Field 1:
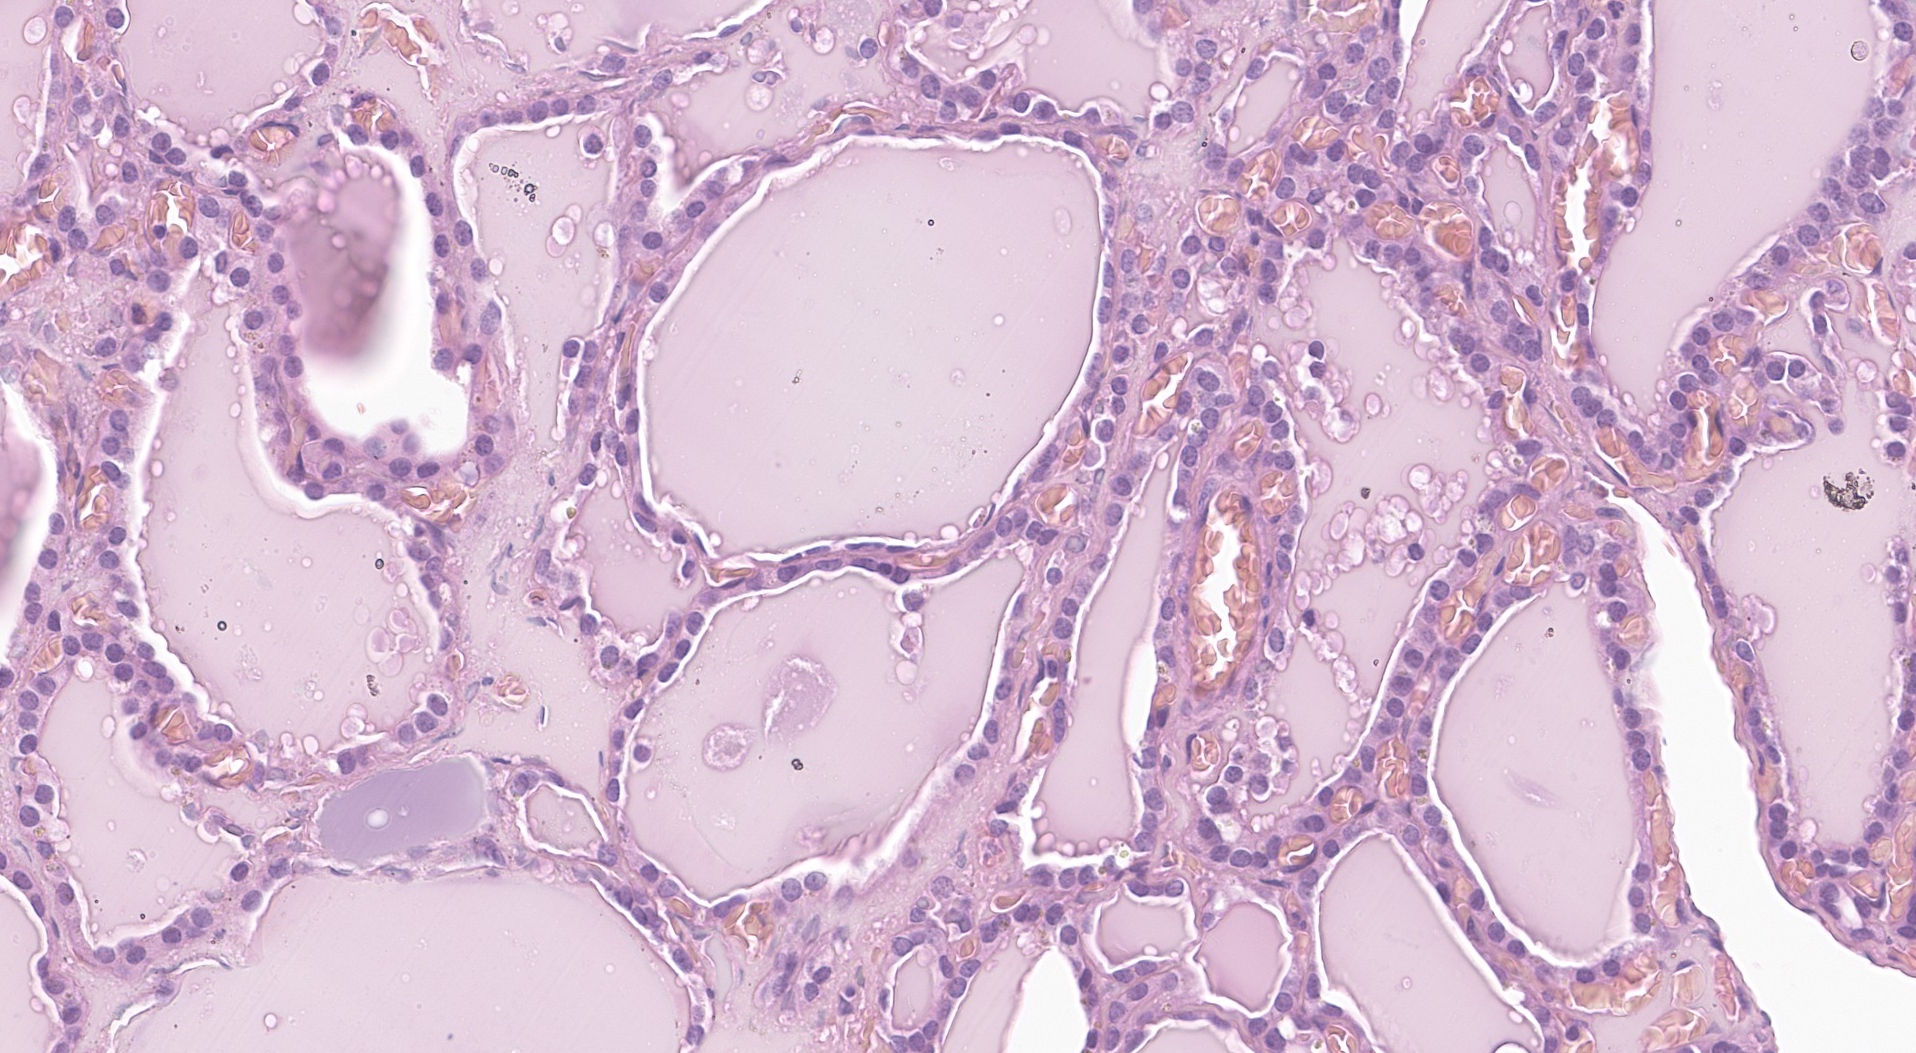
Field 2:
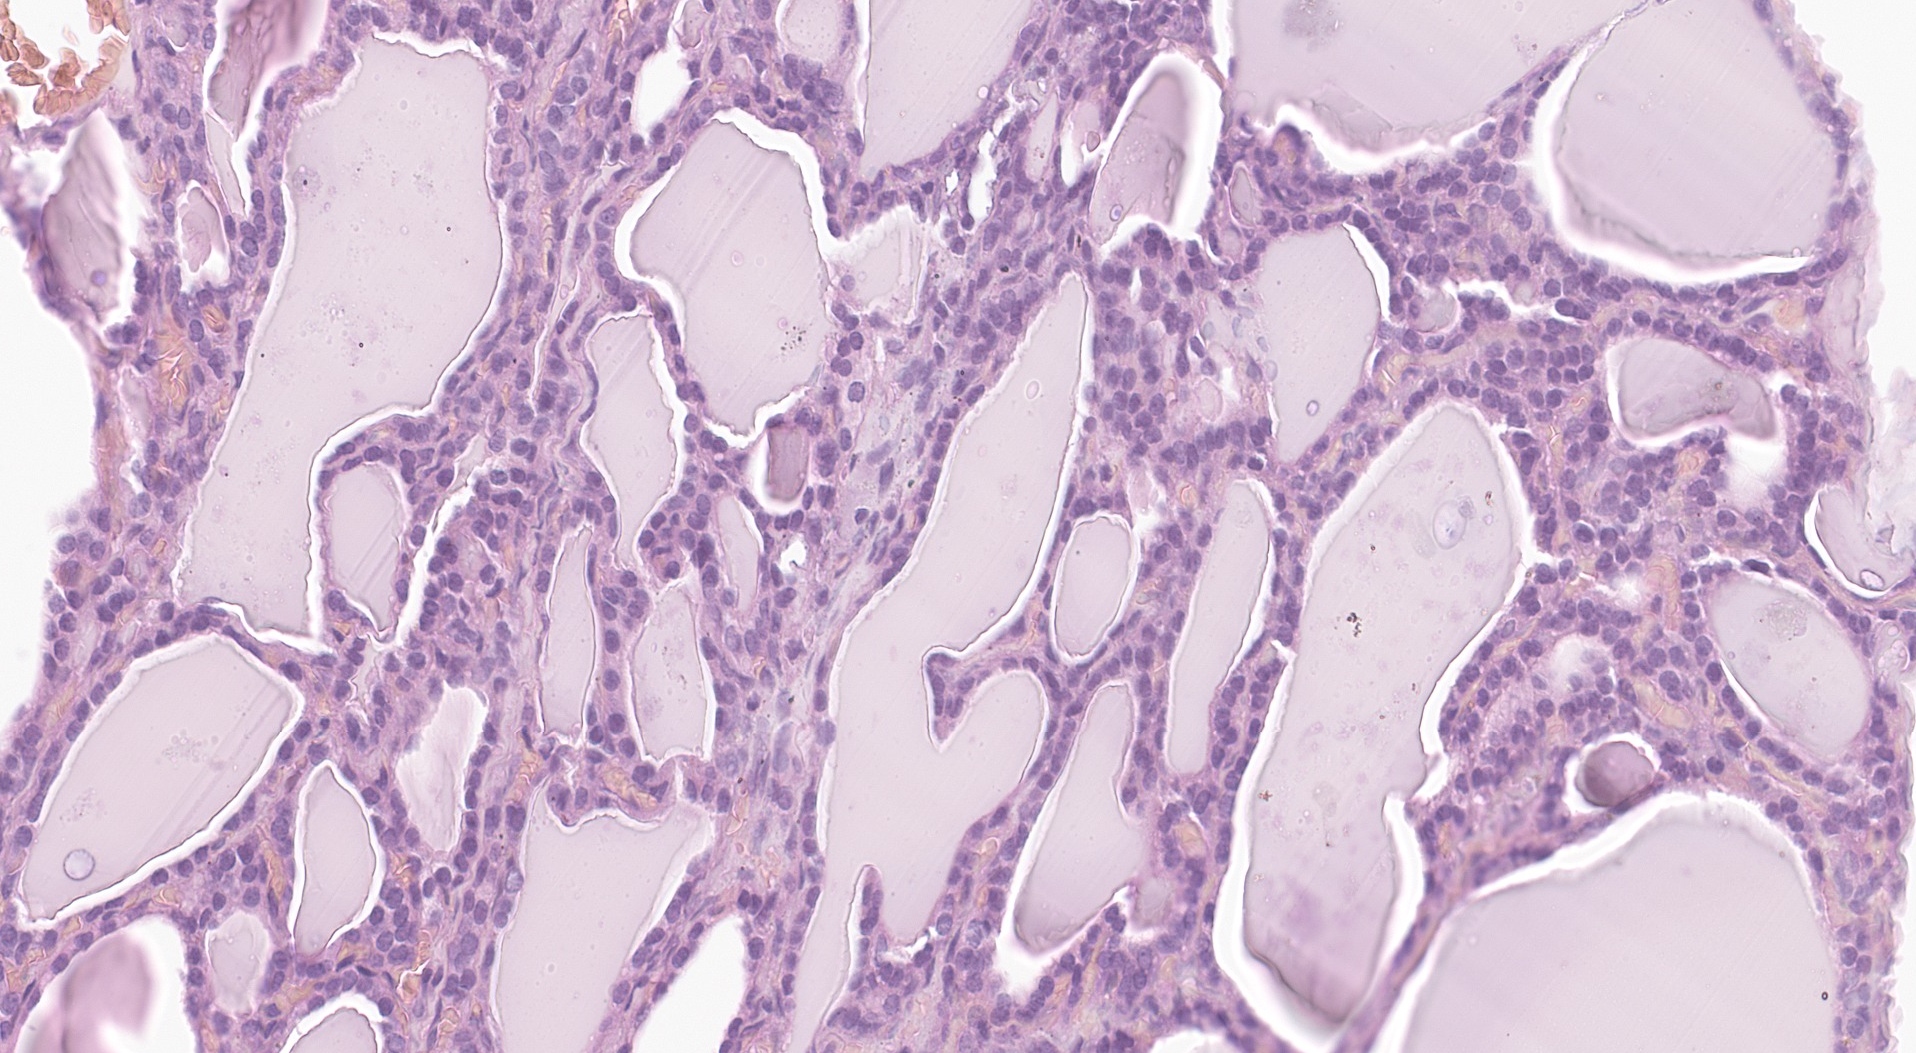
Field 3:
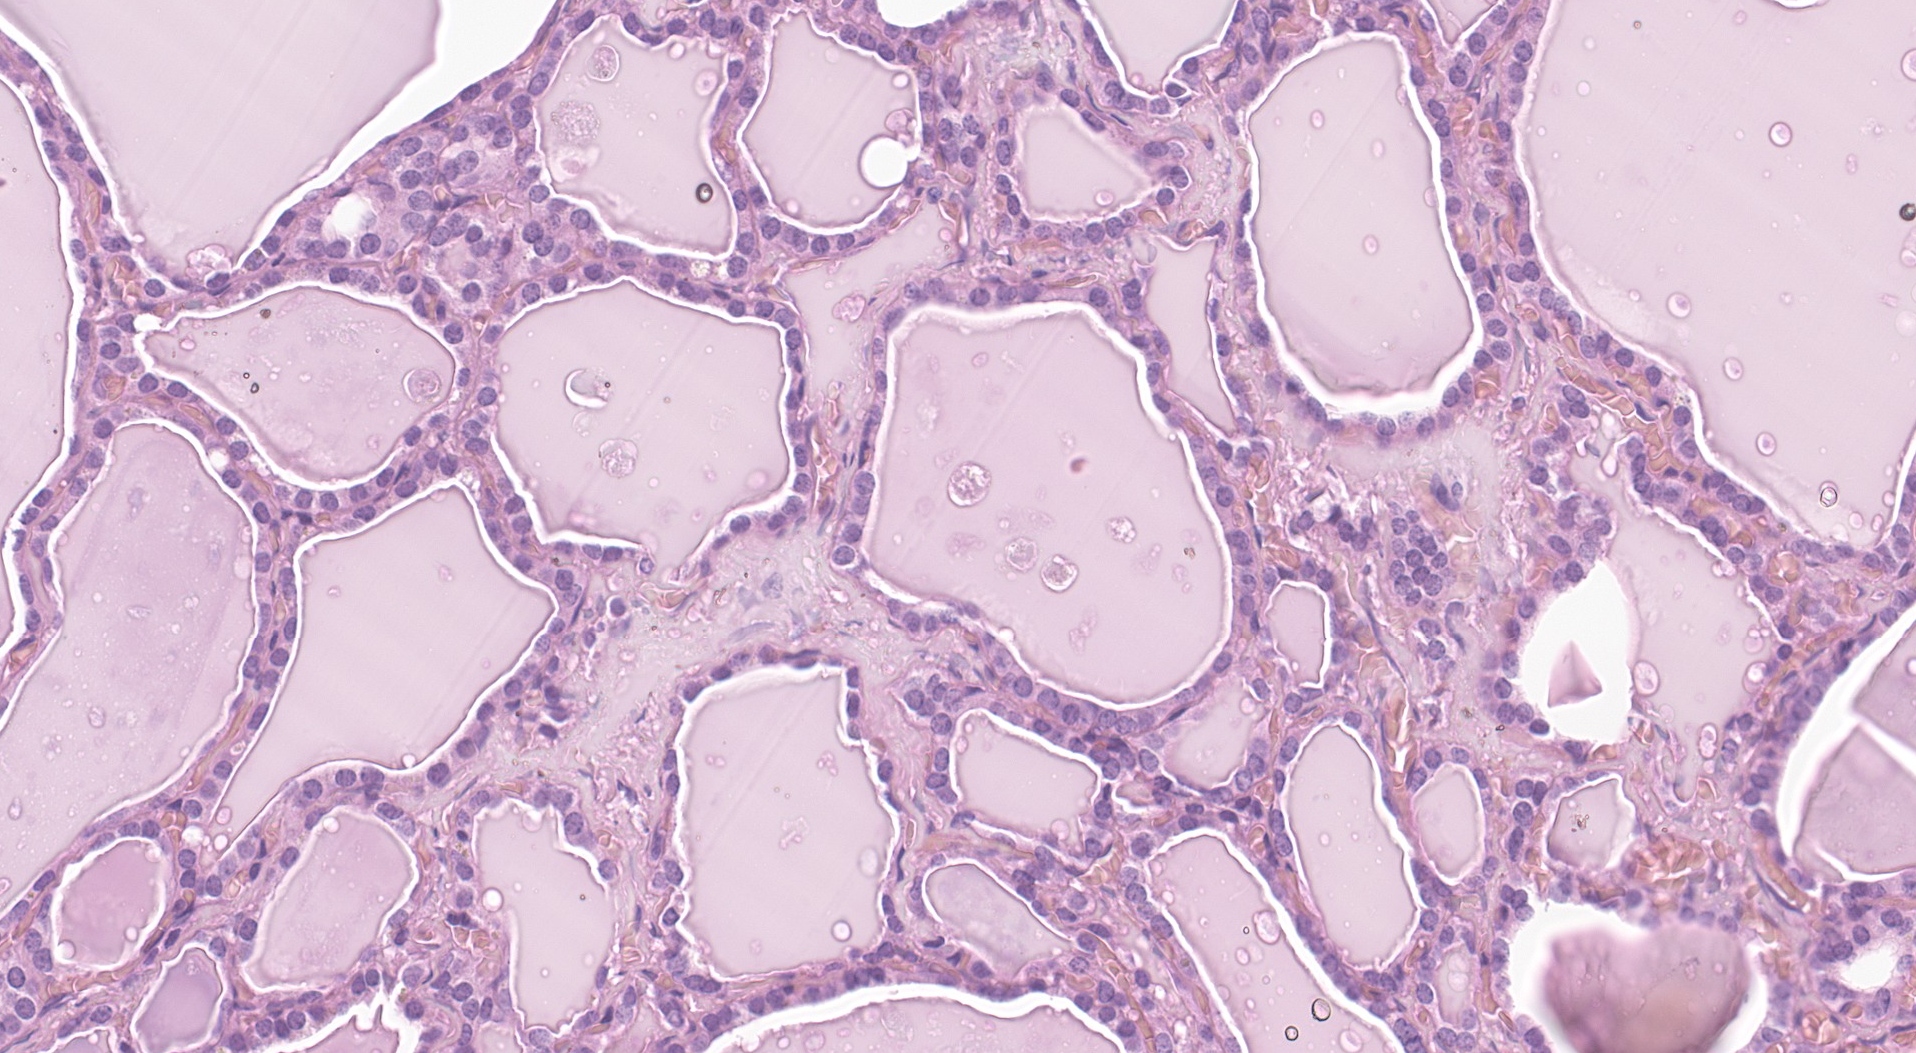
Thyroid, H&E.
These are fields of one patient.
Field 1: no sign of papillary carcinoma.
Field 2: no sign of papillary carcinoma.
Field 3: no sign of papillary carcinoma.